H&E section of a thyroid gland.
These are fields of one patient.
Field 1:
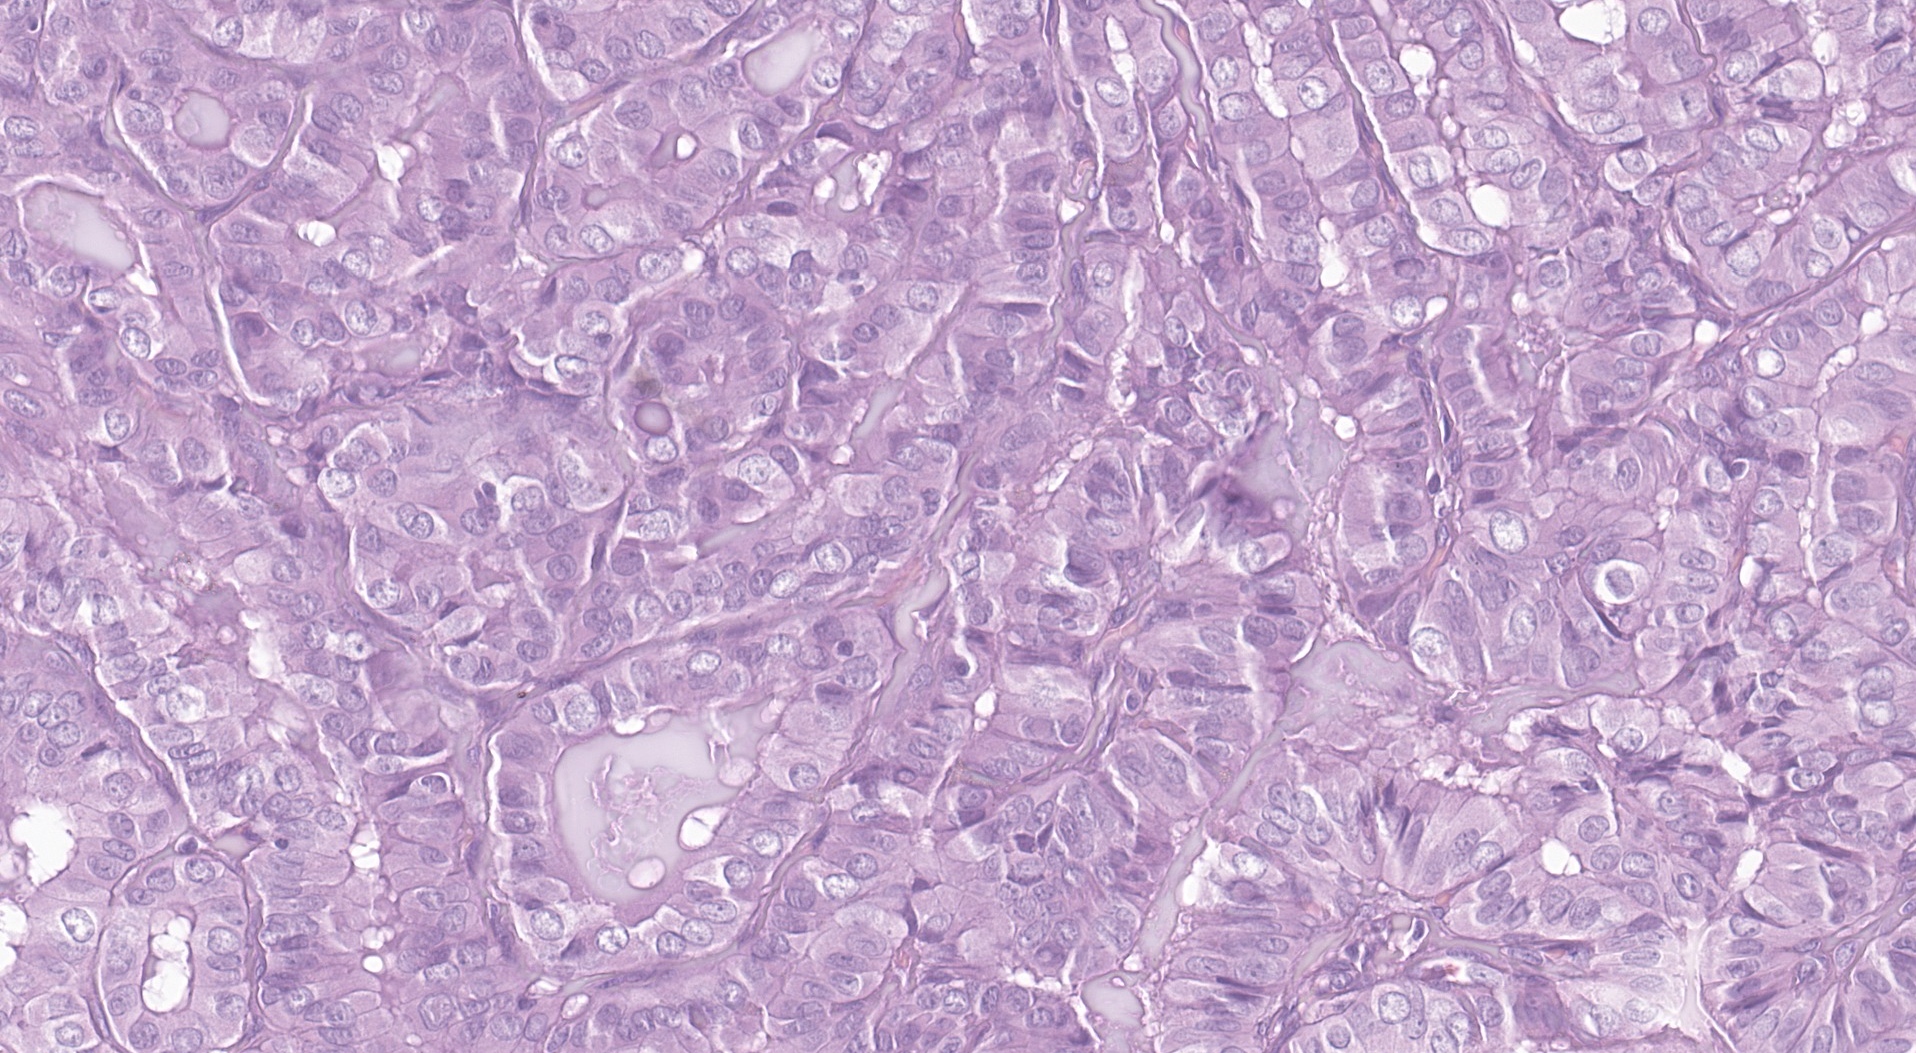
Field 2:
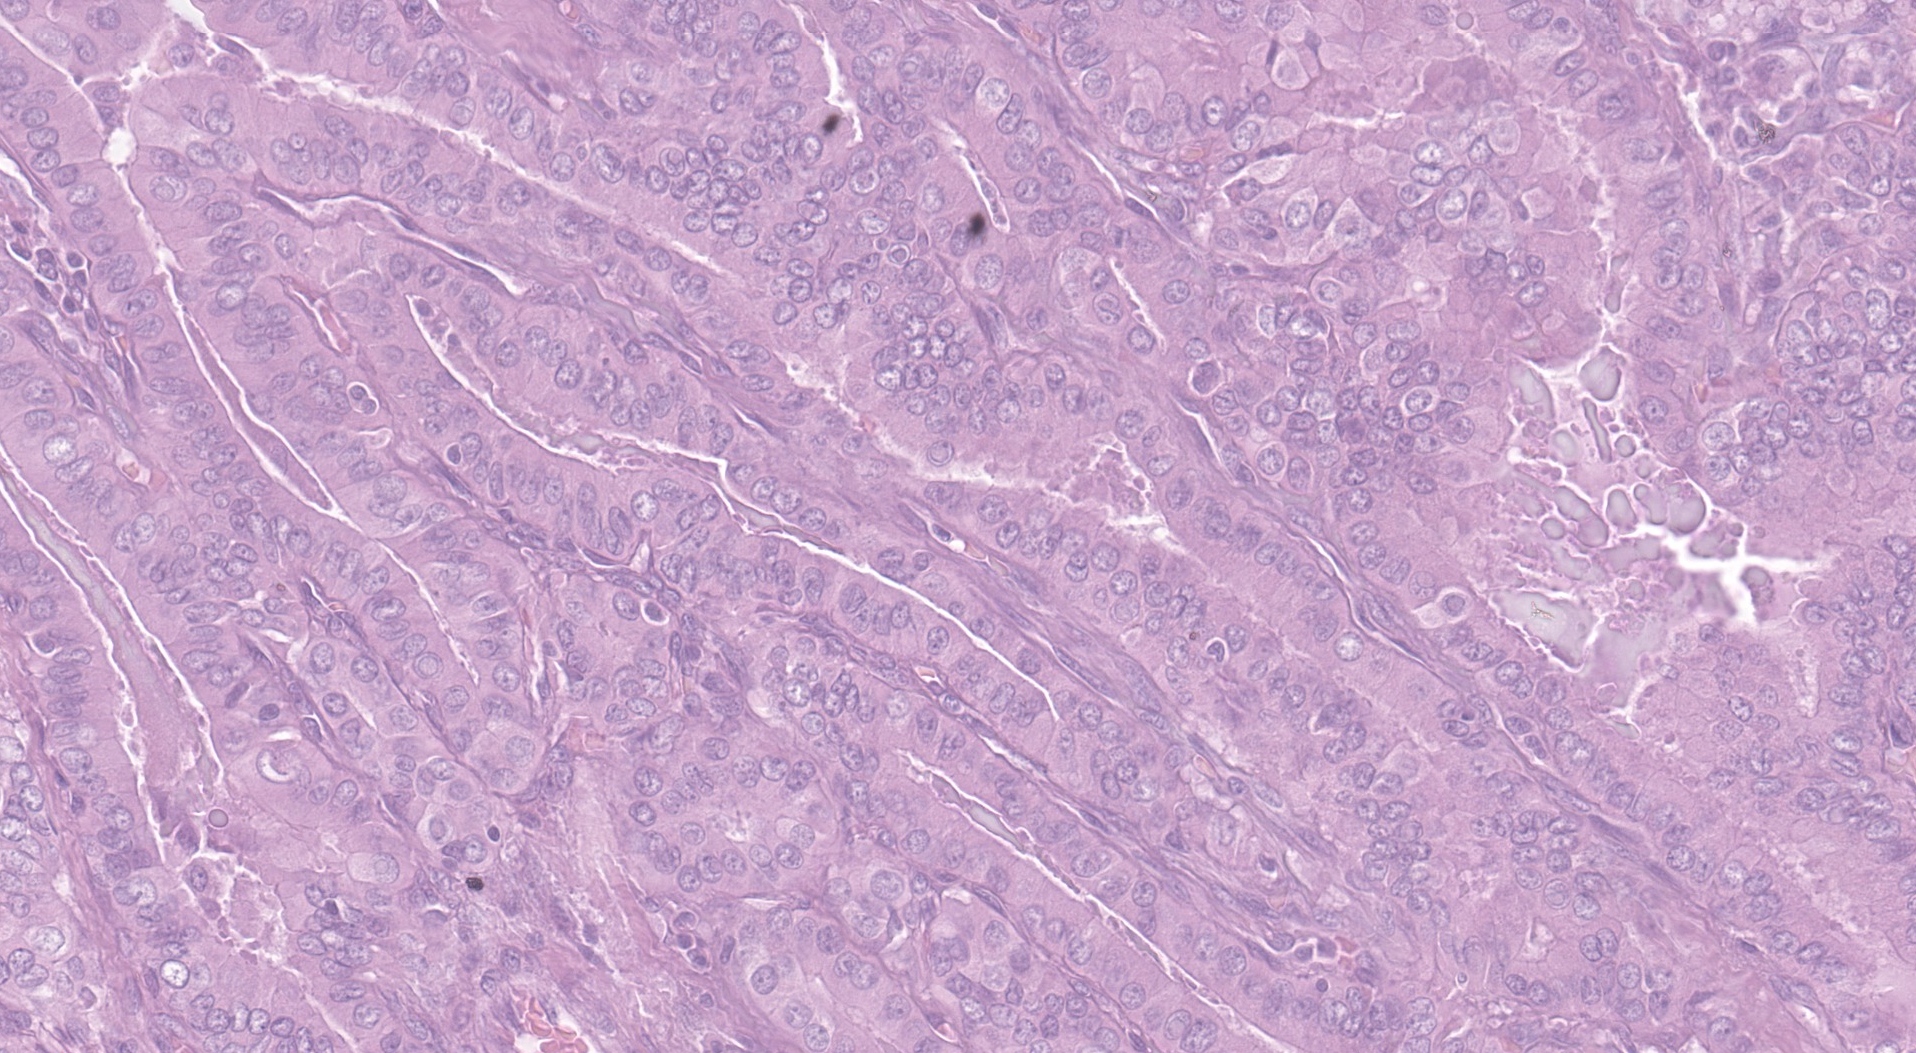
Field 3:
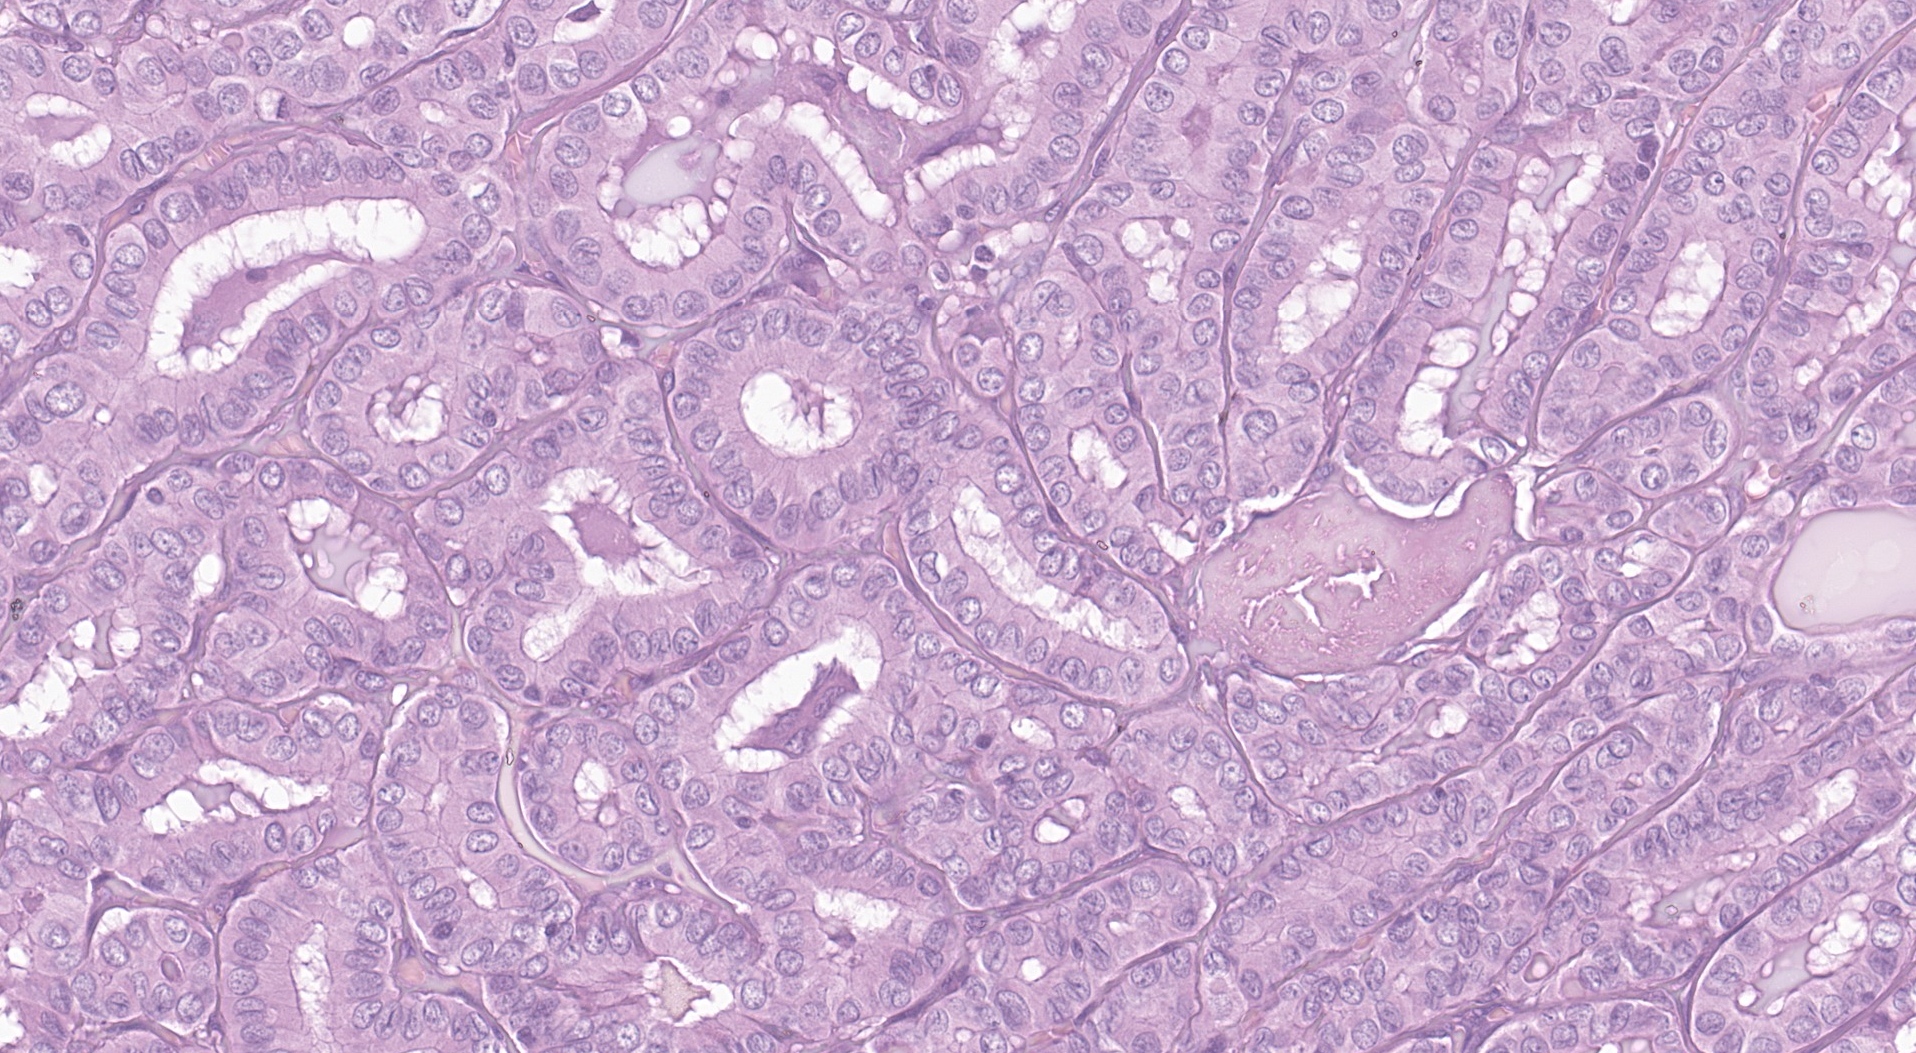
Impression: consistent with papillary carcinoma.